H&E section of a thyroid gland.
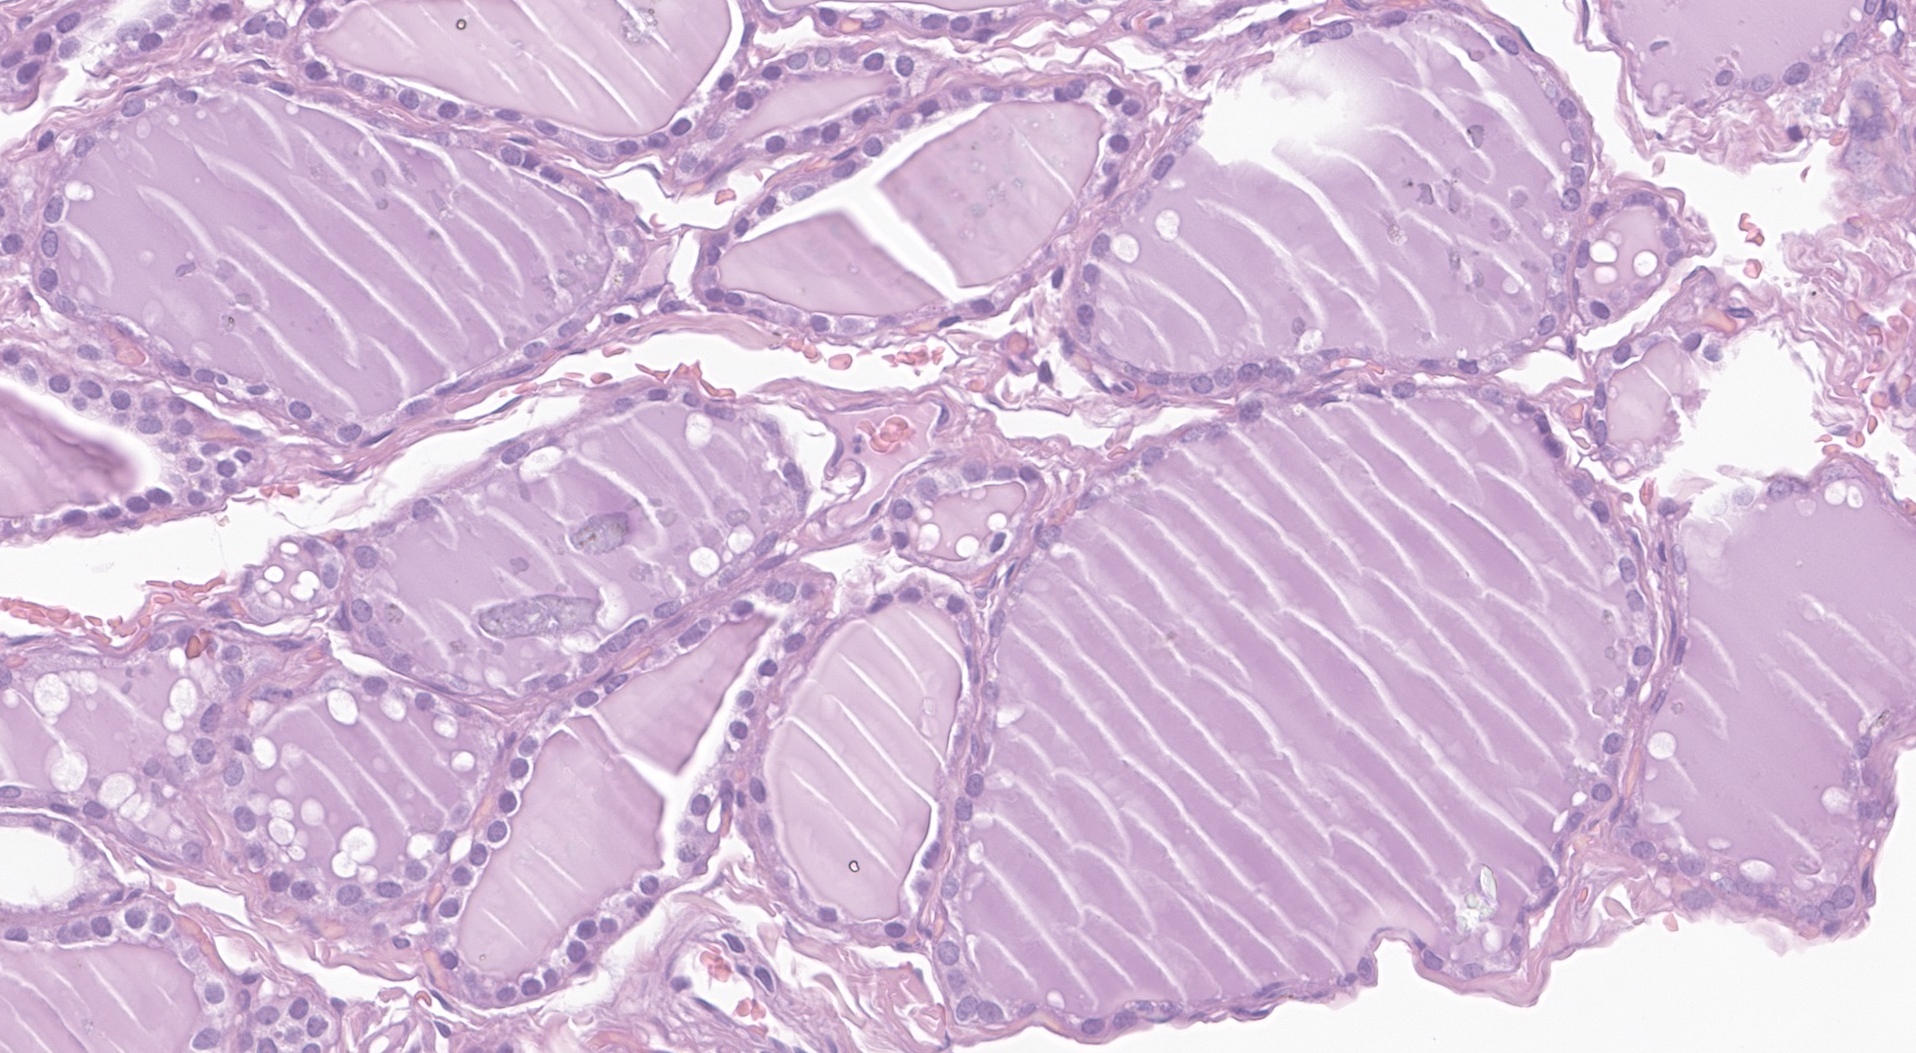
Findings: no sign of papillary carcinoma.